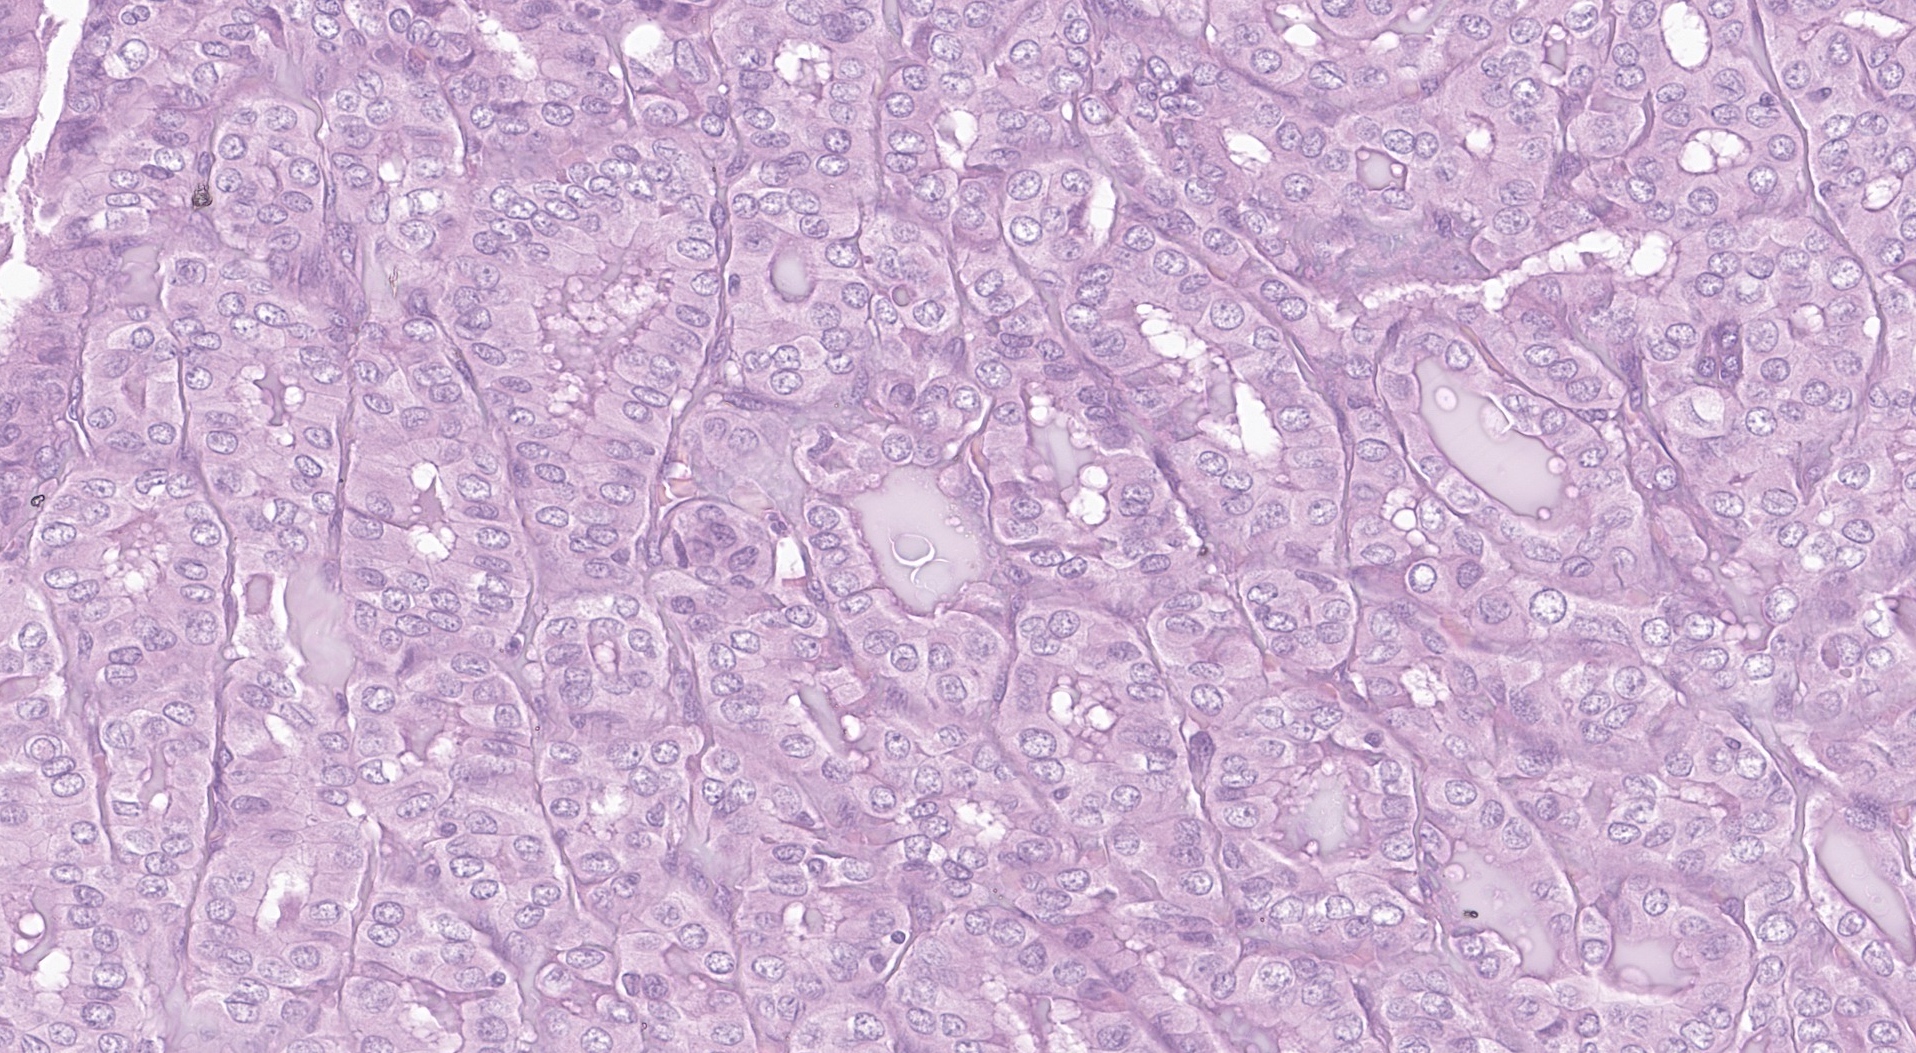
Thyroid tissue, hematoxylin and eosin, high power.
The tissue shows features of papillary thyroid carcinoma.